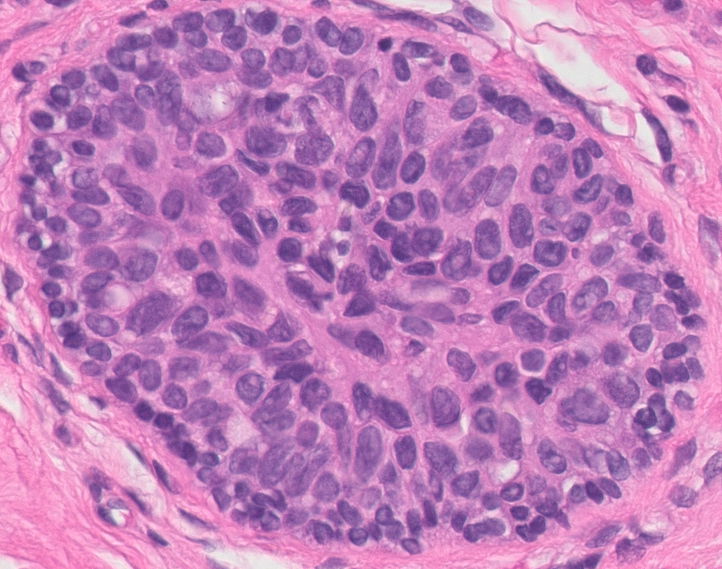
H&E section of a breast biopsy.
The findings are those of usual ductal hyperplasia (UDH).